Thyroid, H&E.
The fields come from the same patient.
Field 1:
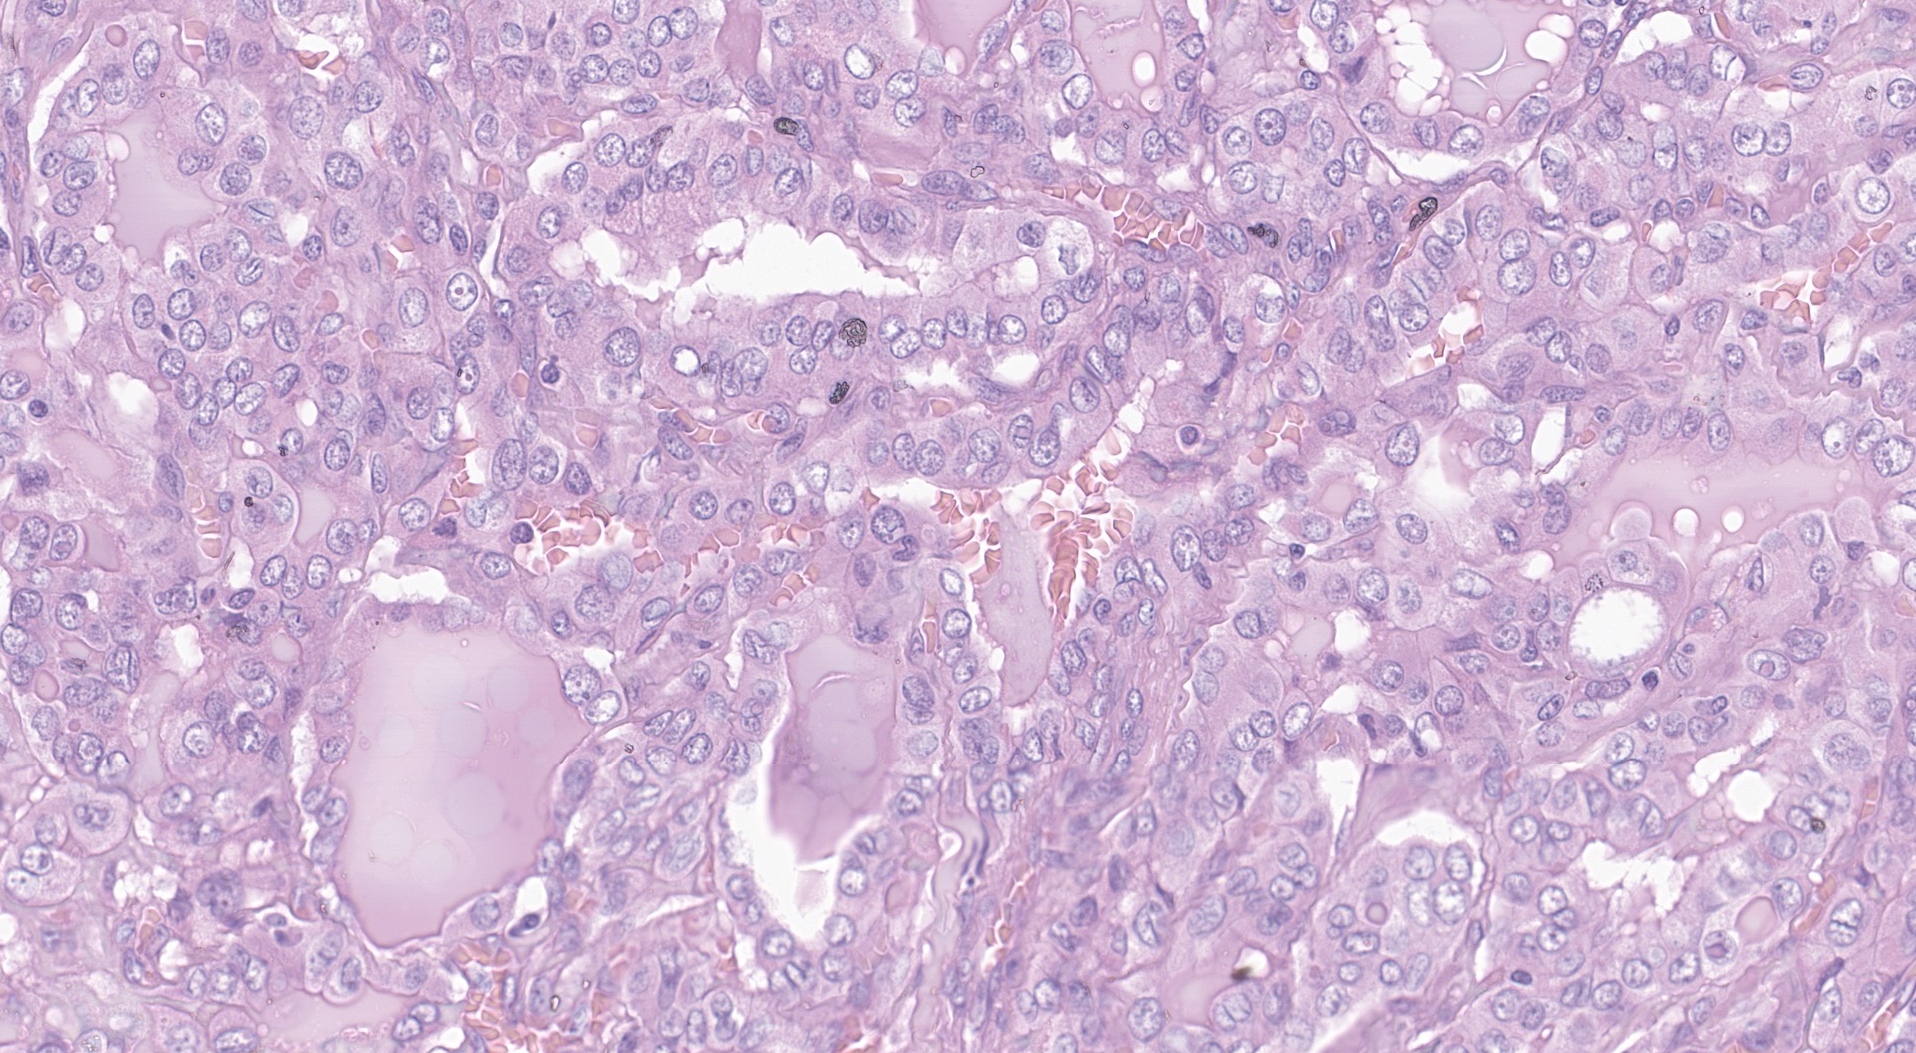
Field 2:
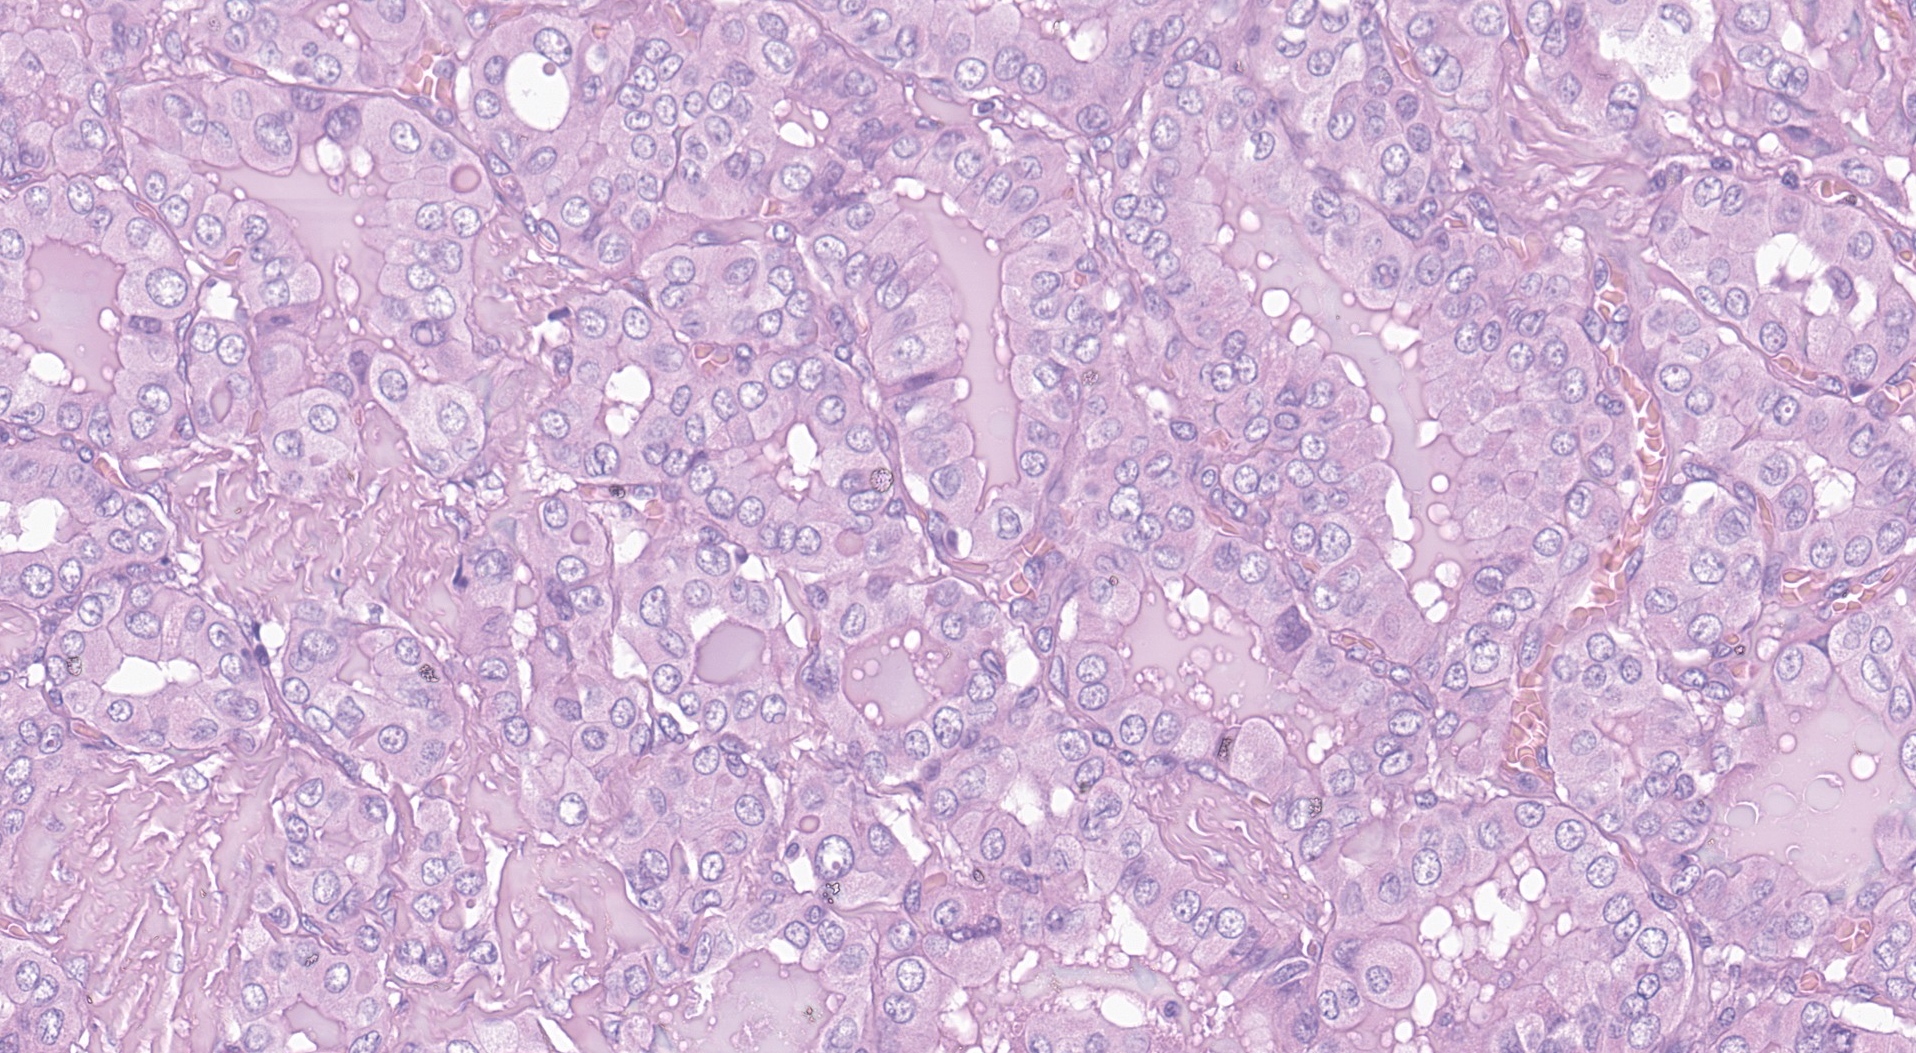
Microscopy: consistent with papillary carcinoma.